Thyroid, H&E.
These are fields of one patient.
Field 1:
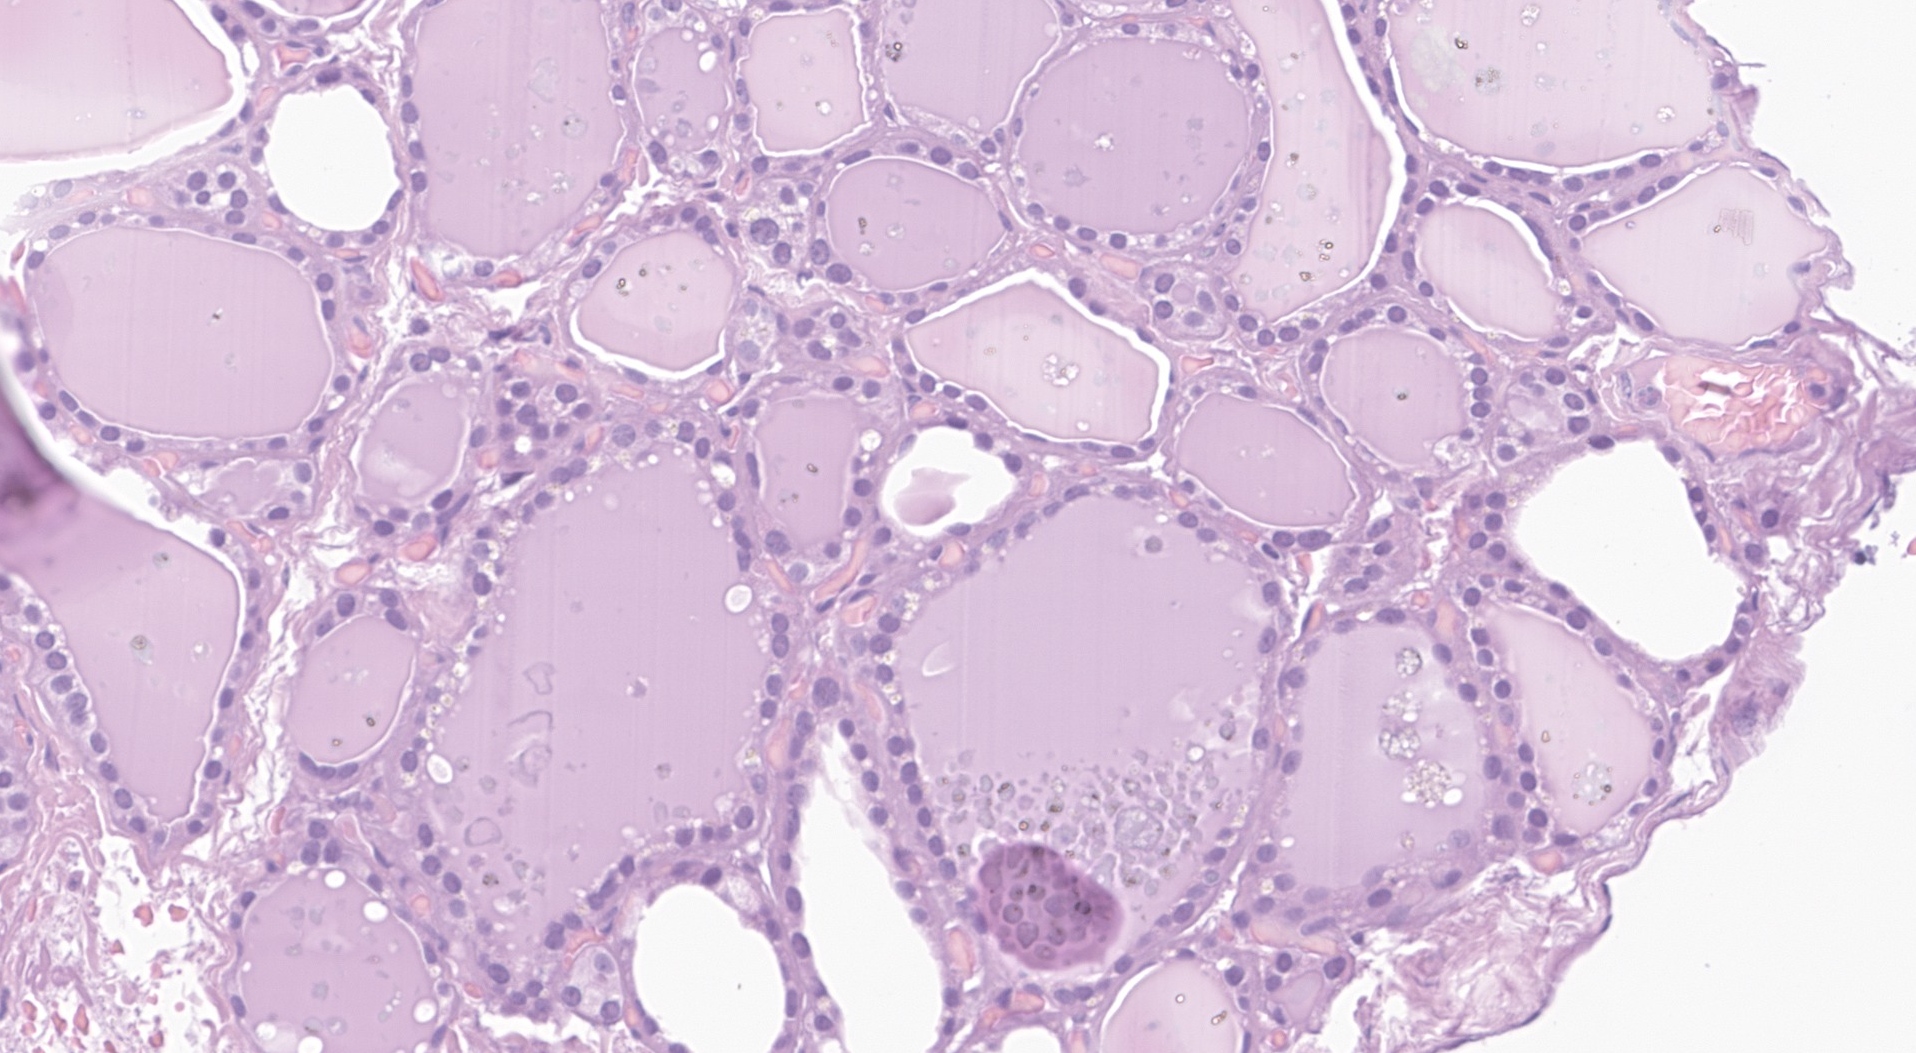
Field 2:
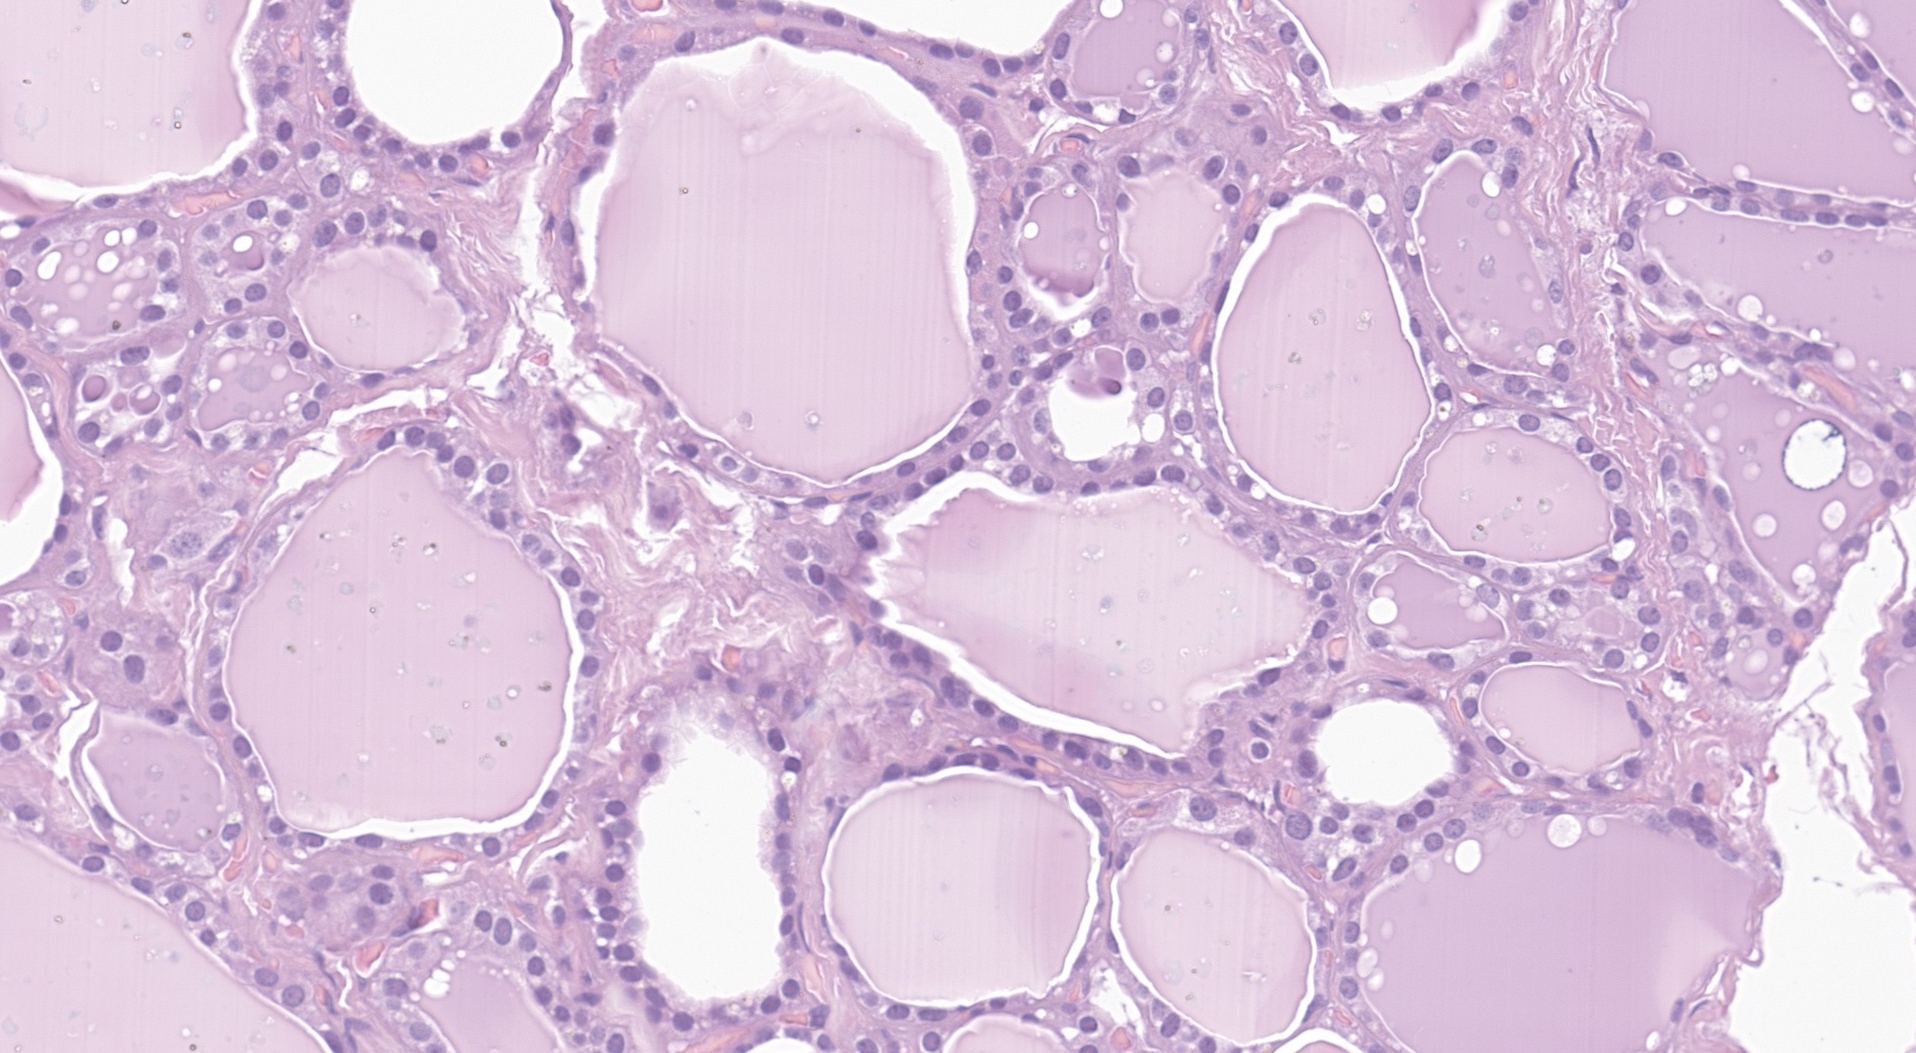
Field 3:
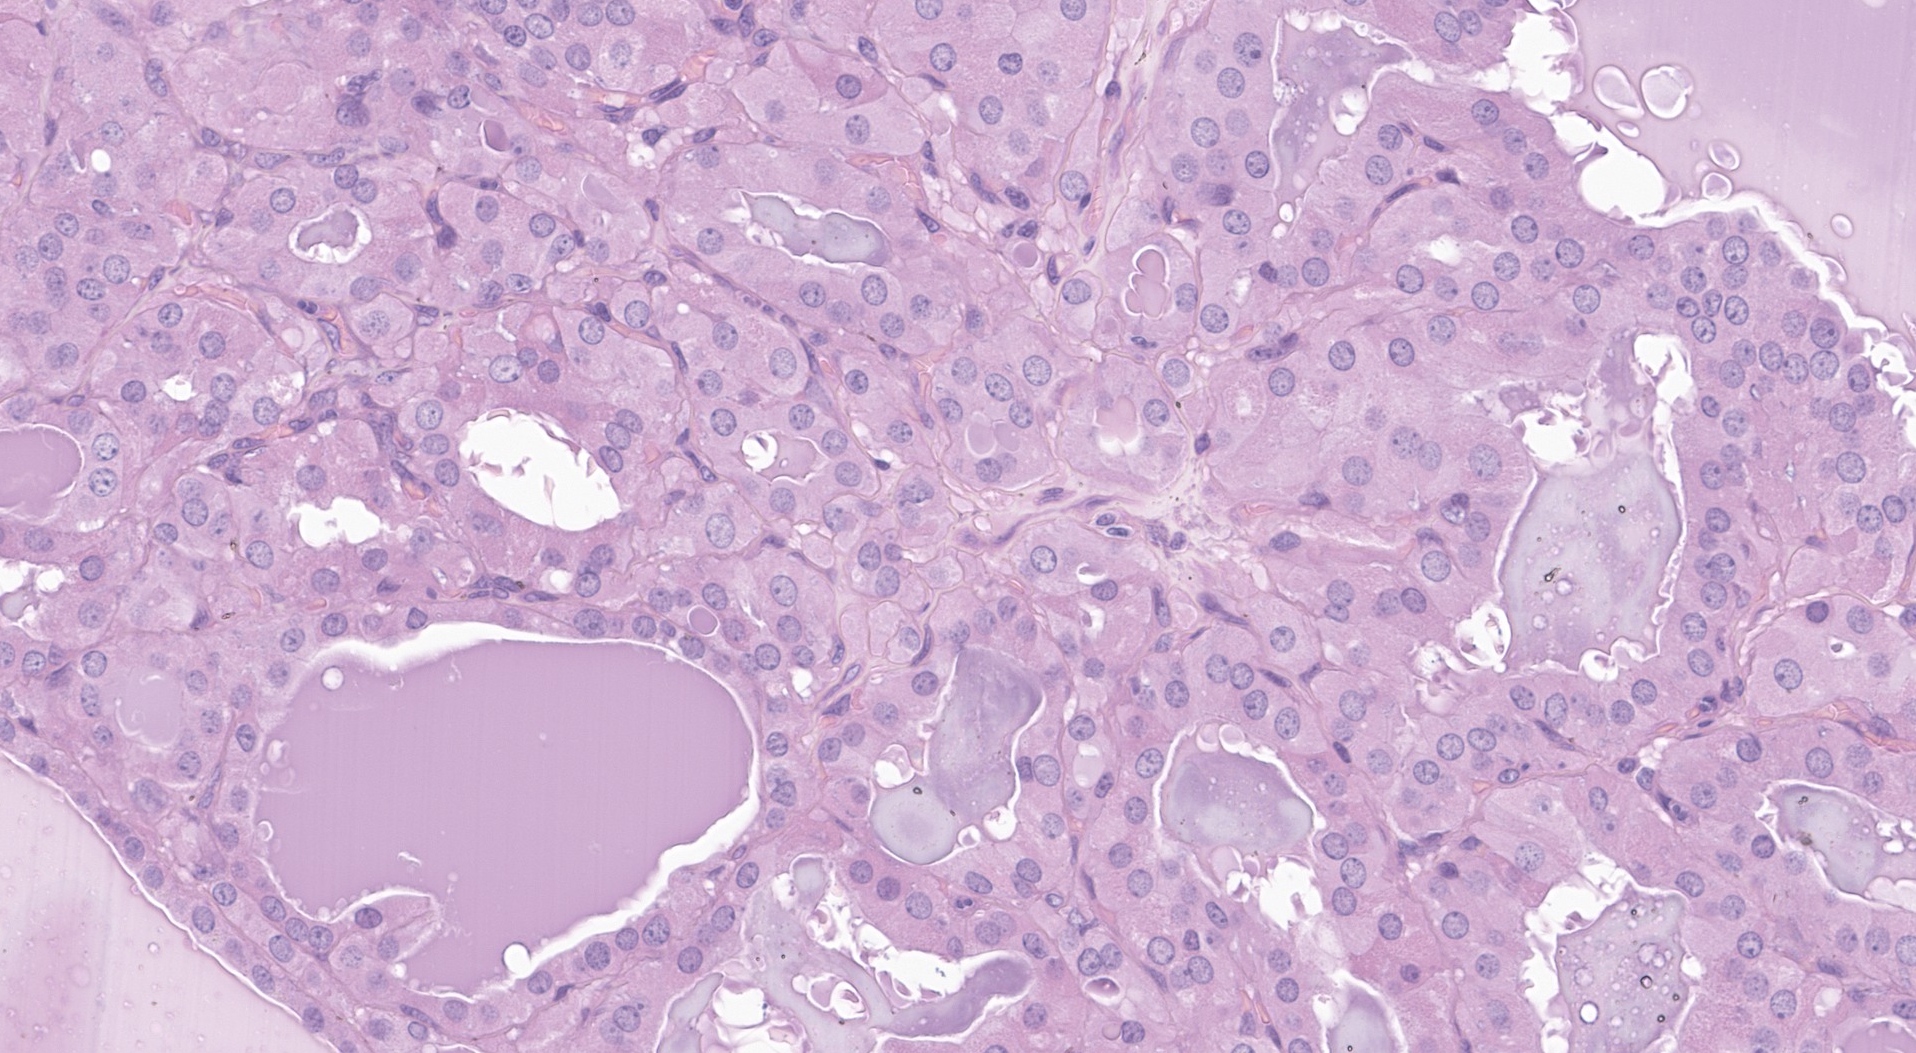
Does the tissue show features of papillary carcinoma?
No. This thyroid tissue does not look like papillary carcinoma.